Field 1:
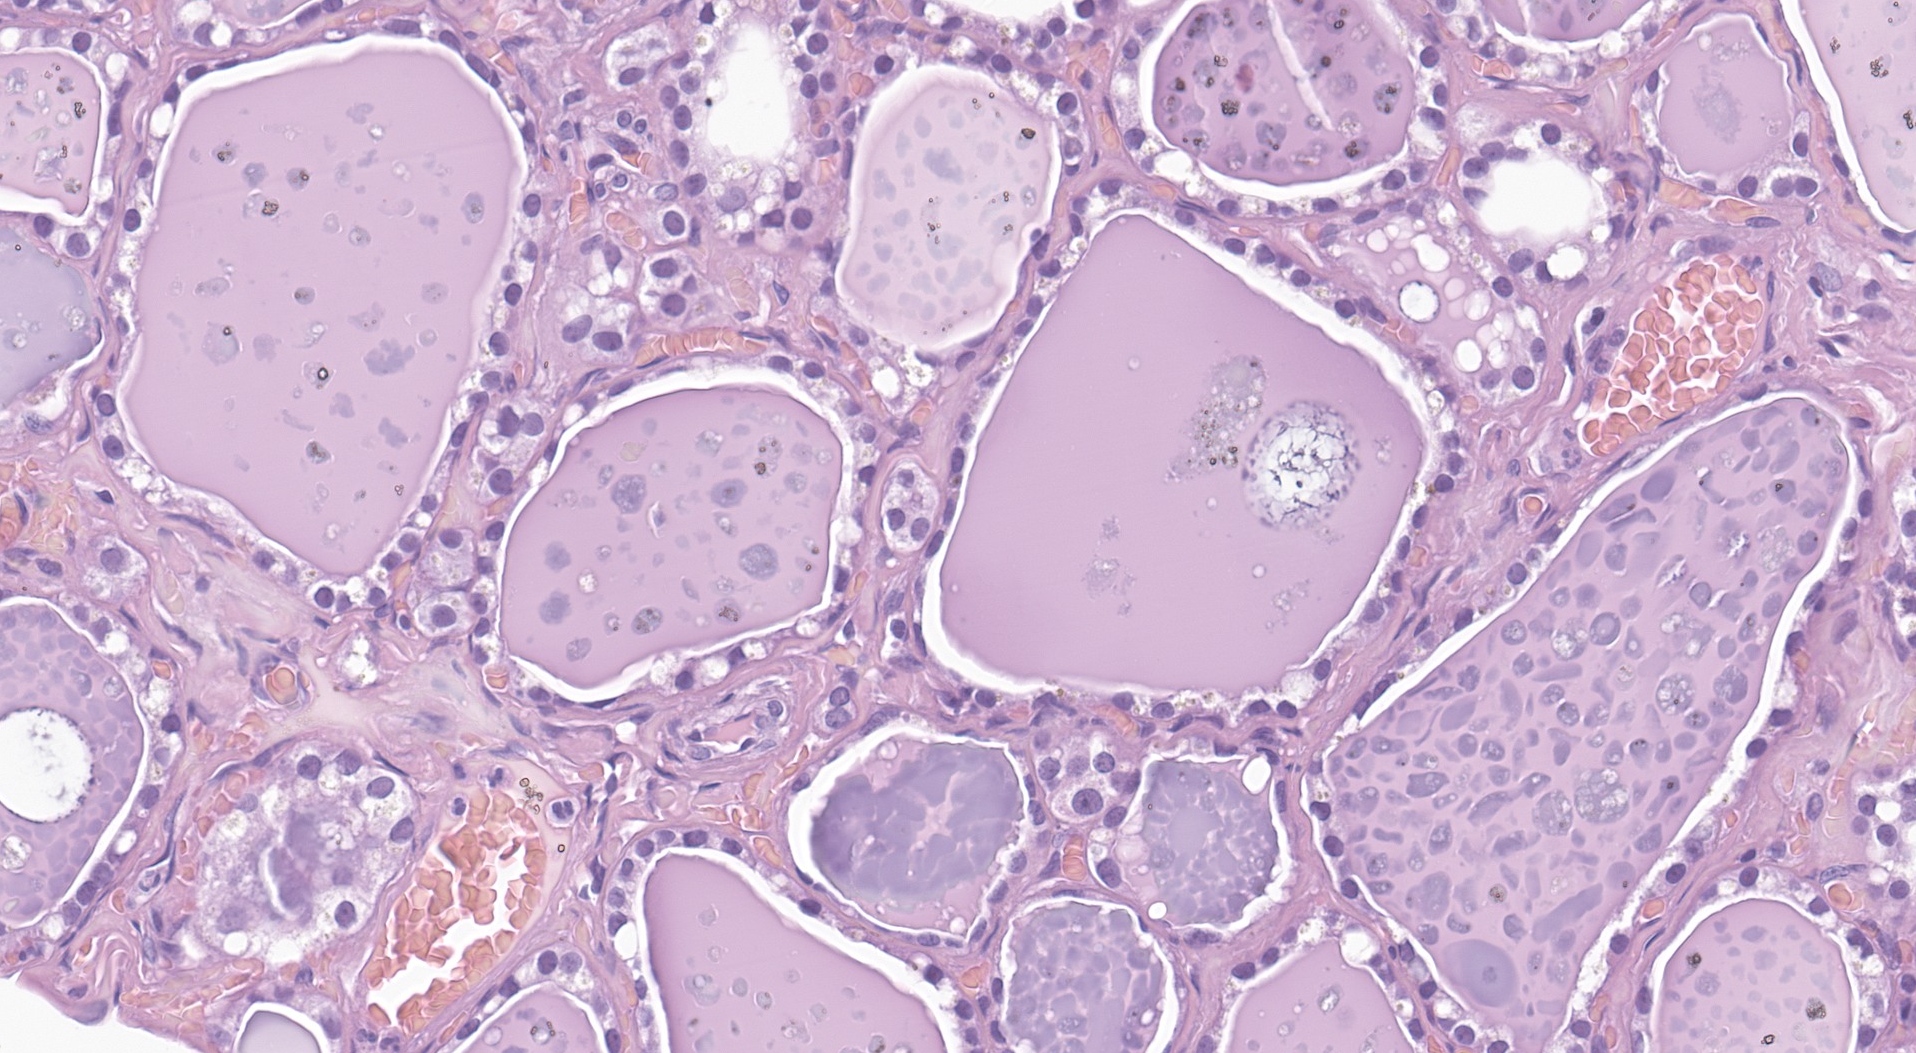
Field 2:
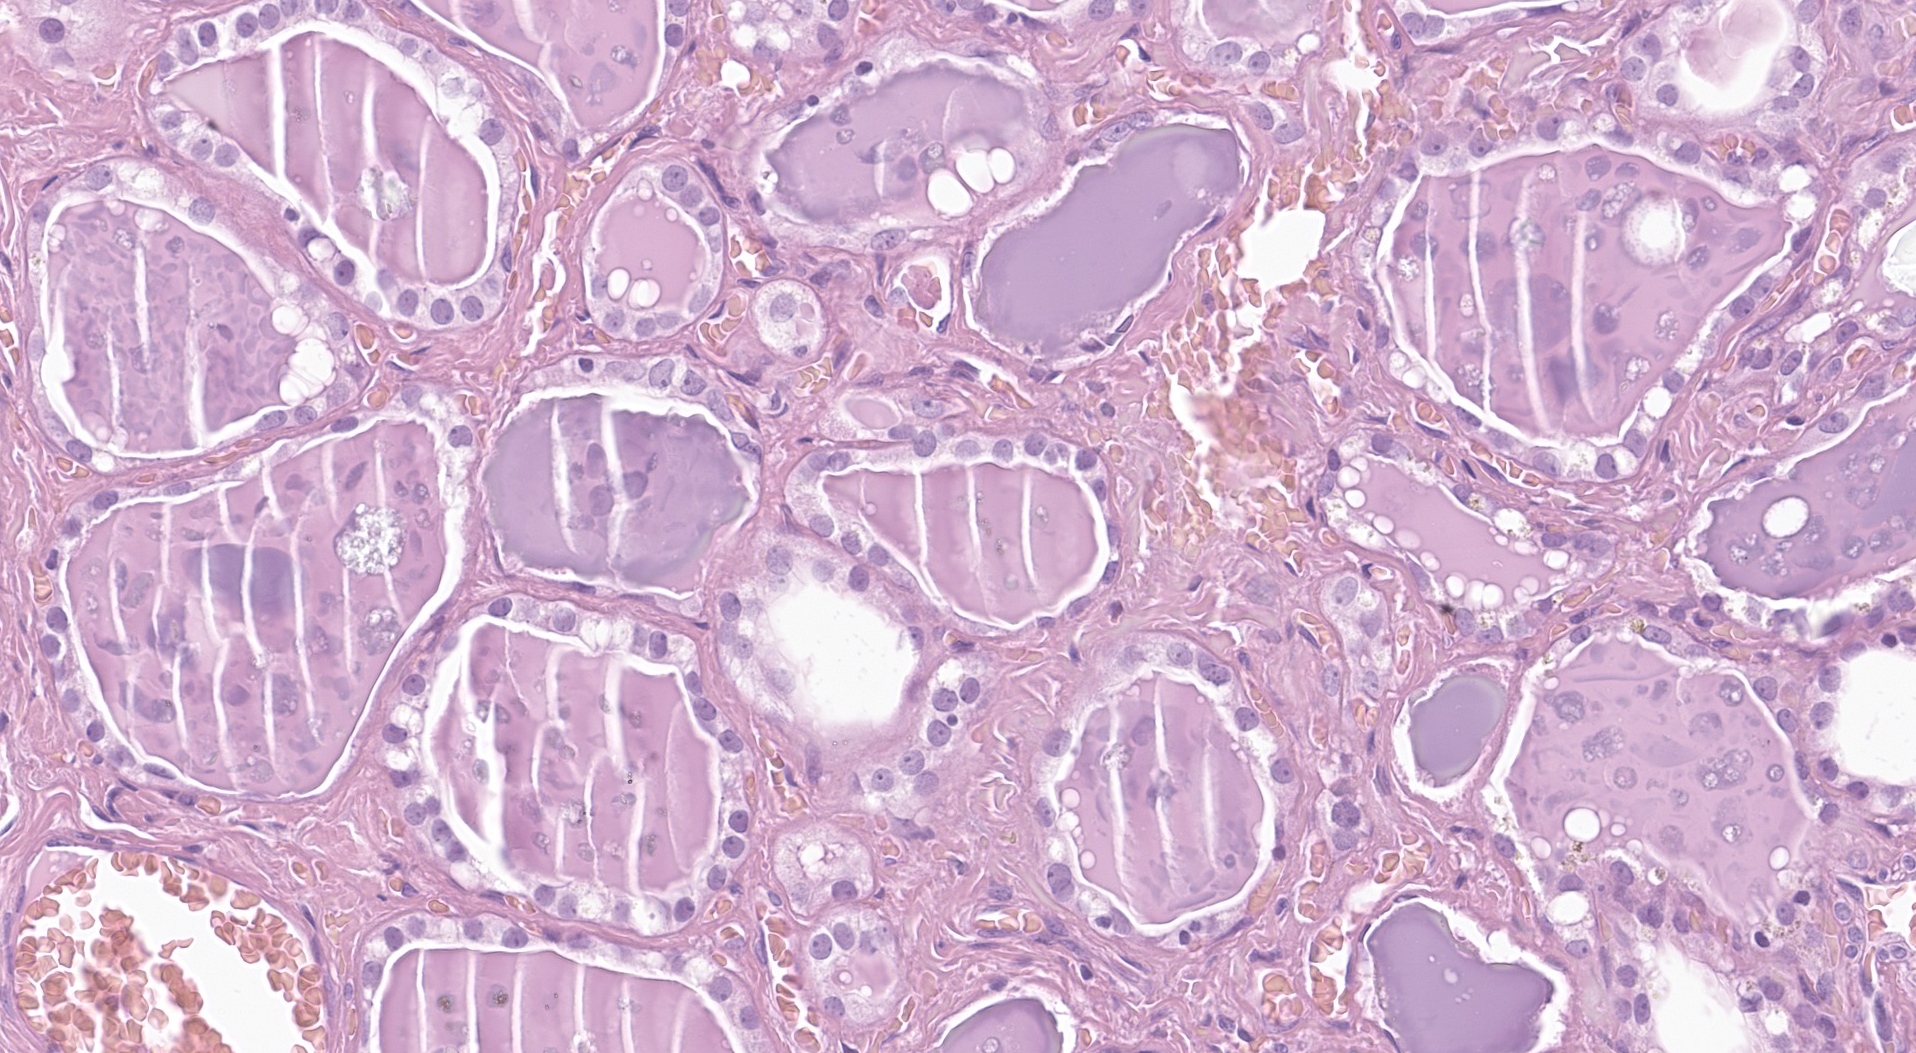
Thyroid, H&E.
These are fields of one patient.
Features of papillary thyroid carcinoma are not seen.